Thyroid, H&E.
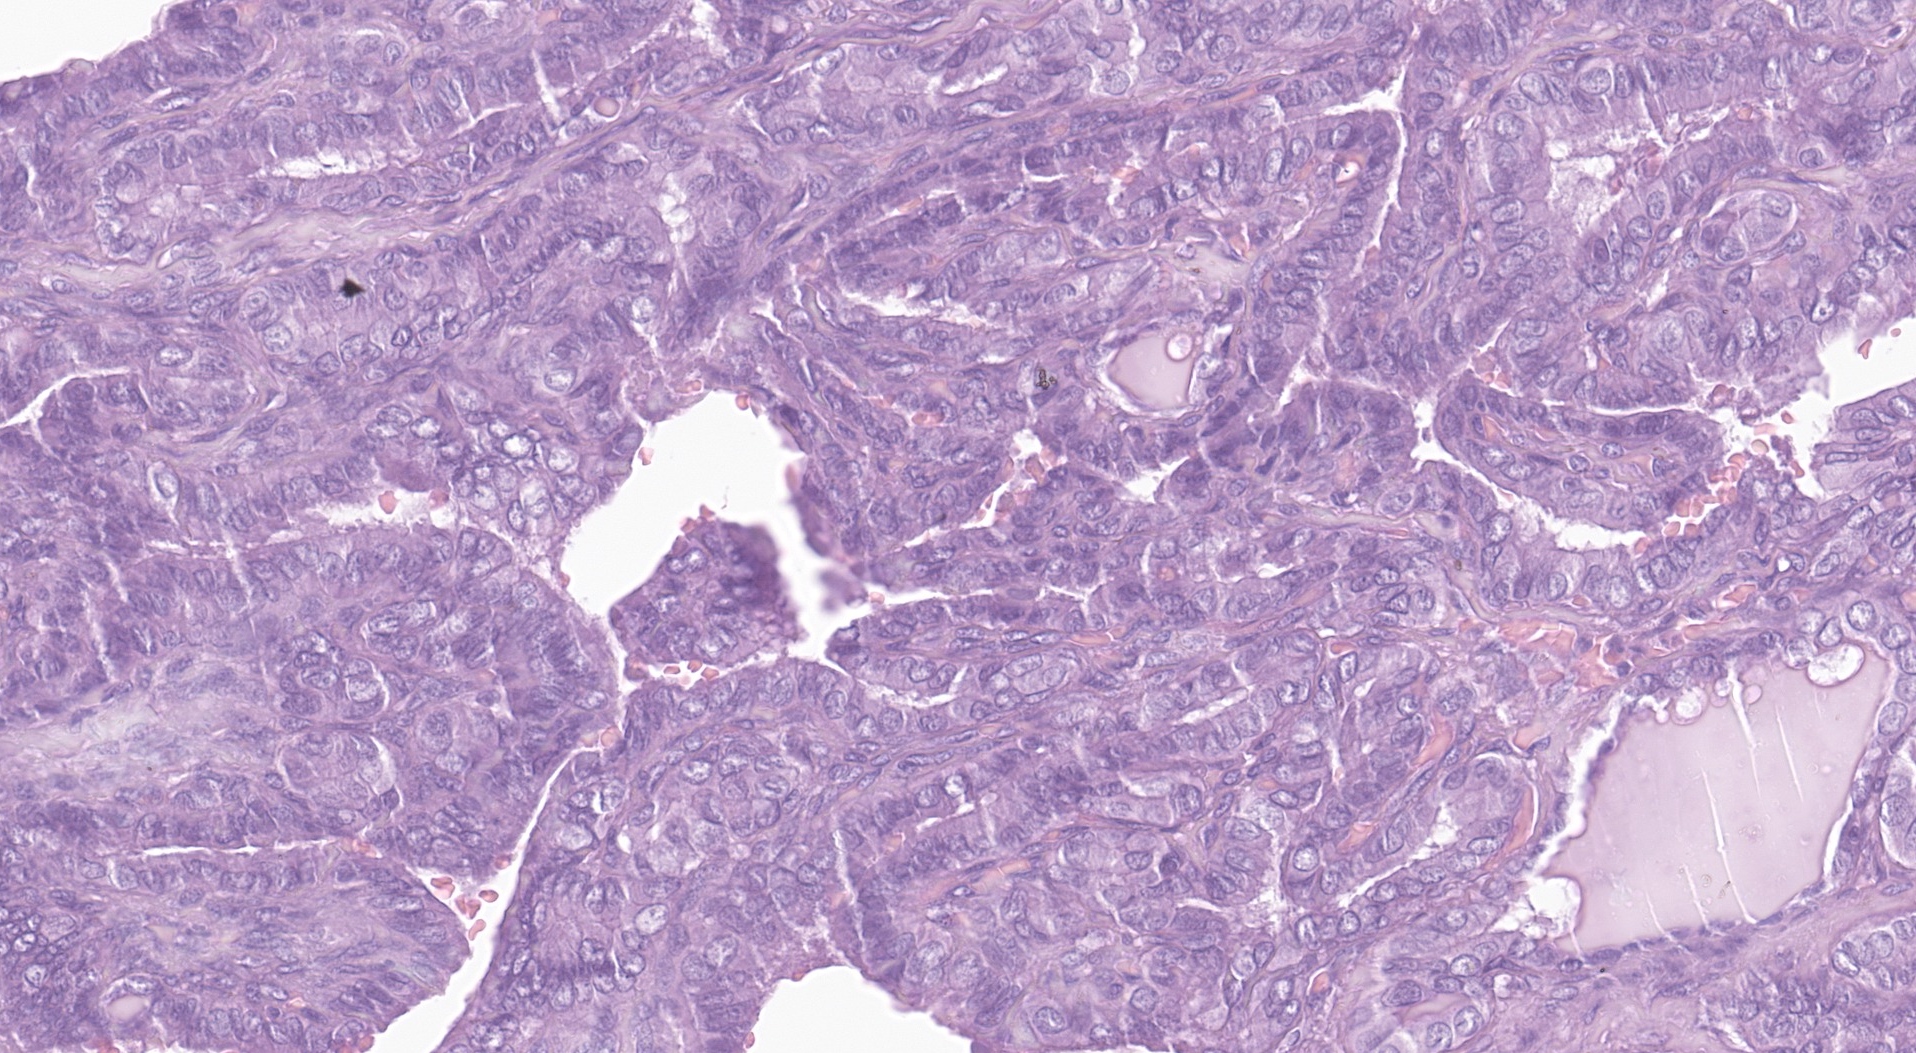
The appearance is that of papillary thyroid carcinoma.